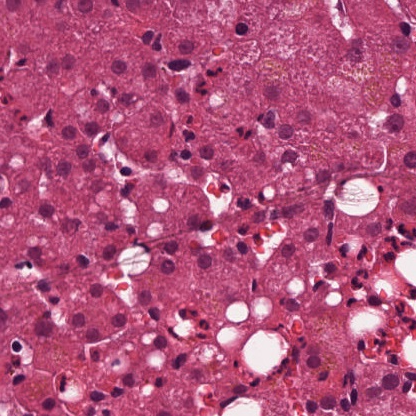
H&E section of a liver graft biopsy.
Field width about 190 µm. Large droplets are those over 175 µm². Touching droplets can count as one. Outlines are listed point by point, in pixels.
Fat droplets take up about 5% of the tissue in this field, mostly small droplets by area: 2 large fat droplets (about 1.5% of the tissue) and about 25 small fat droplets.